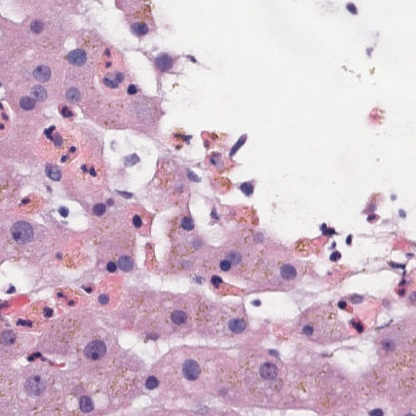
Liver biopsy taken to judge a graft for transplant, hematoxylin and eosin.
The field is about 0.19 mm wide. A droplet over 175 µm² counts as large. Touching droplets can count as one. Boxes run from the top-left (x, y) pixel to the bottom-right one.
Steatosis: about 0.5% of the tissue area
Pattern: only small droplets
Droplets: 6 small fat droplets